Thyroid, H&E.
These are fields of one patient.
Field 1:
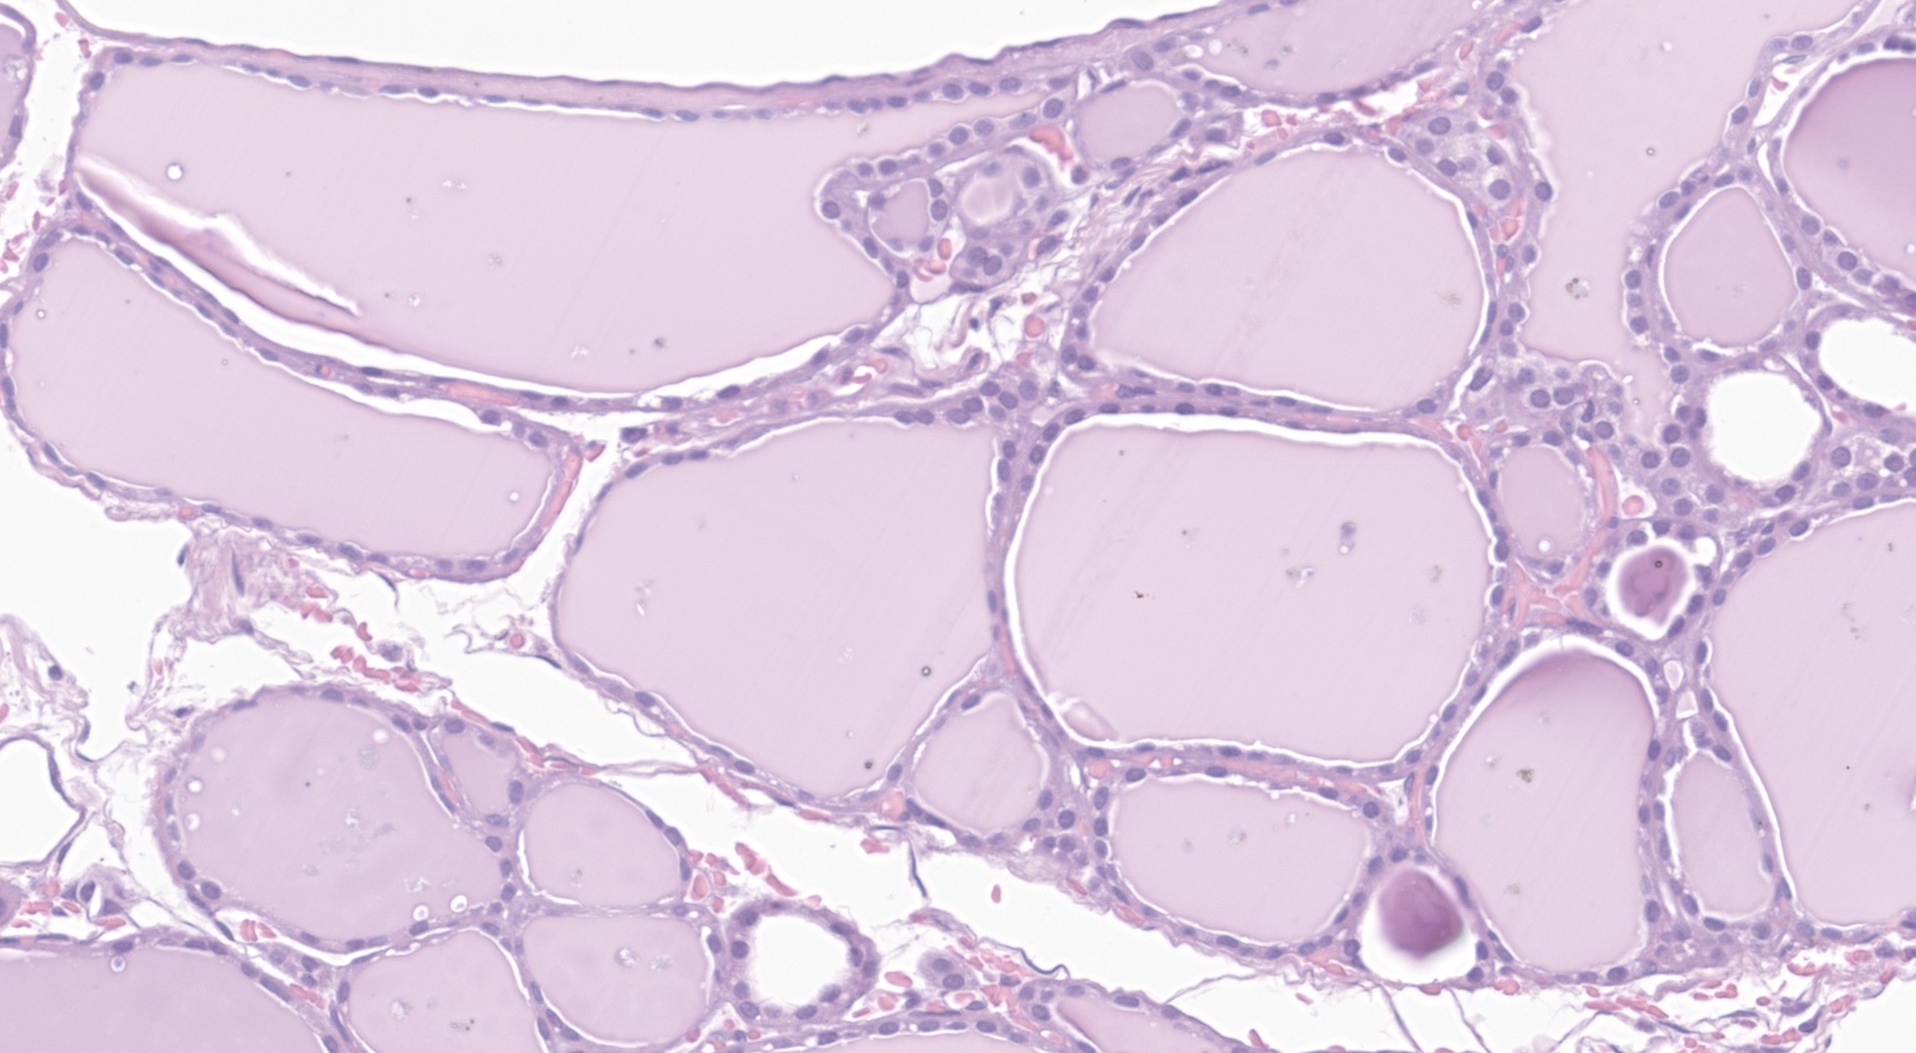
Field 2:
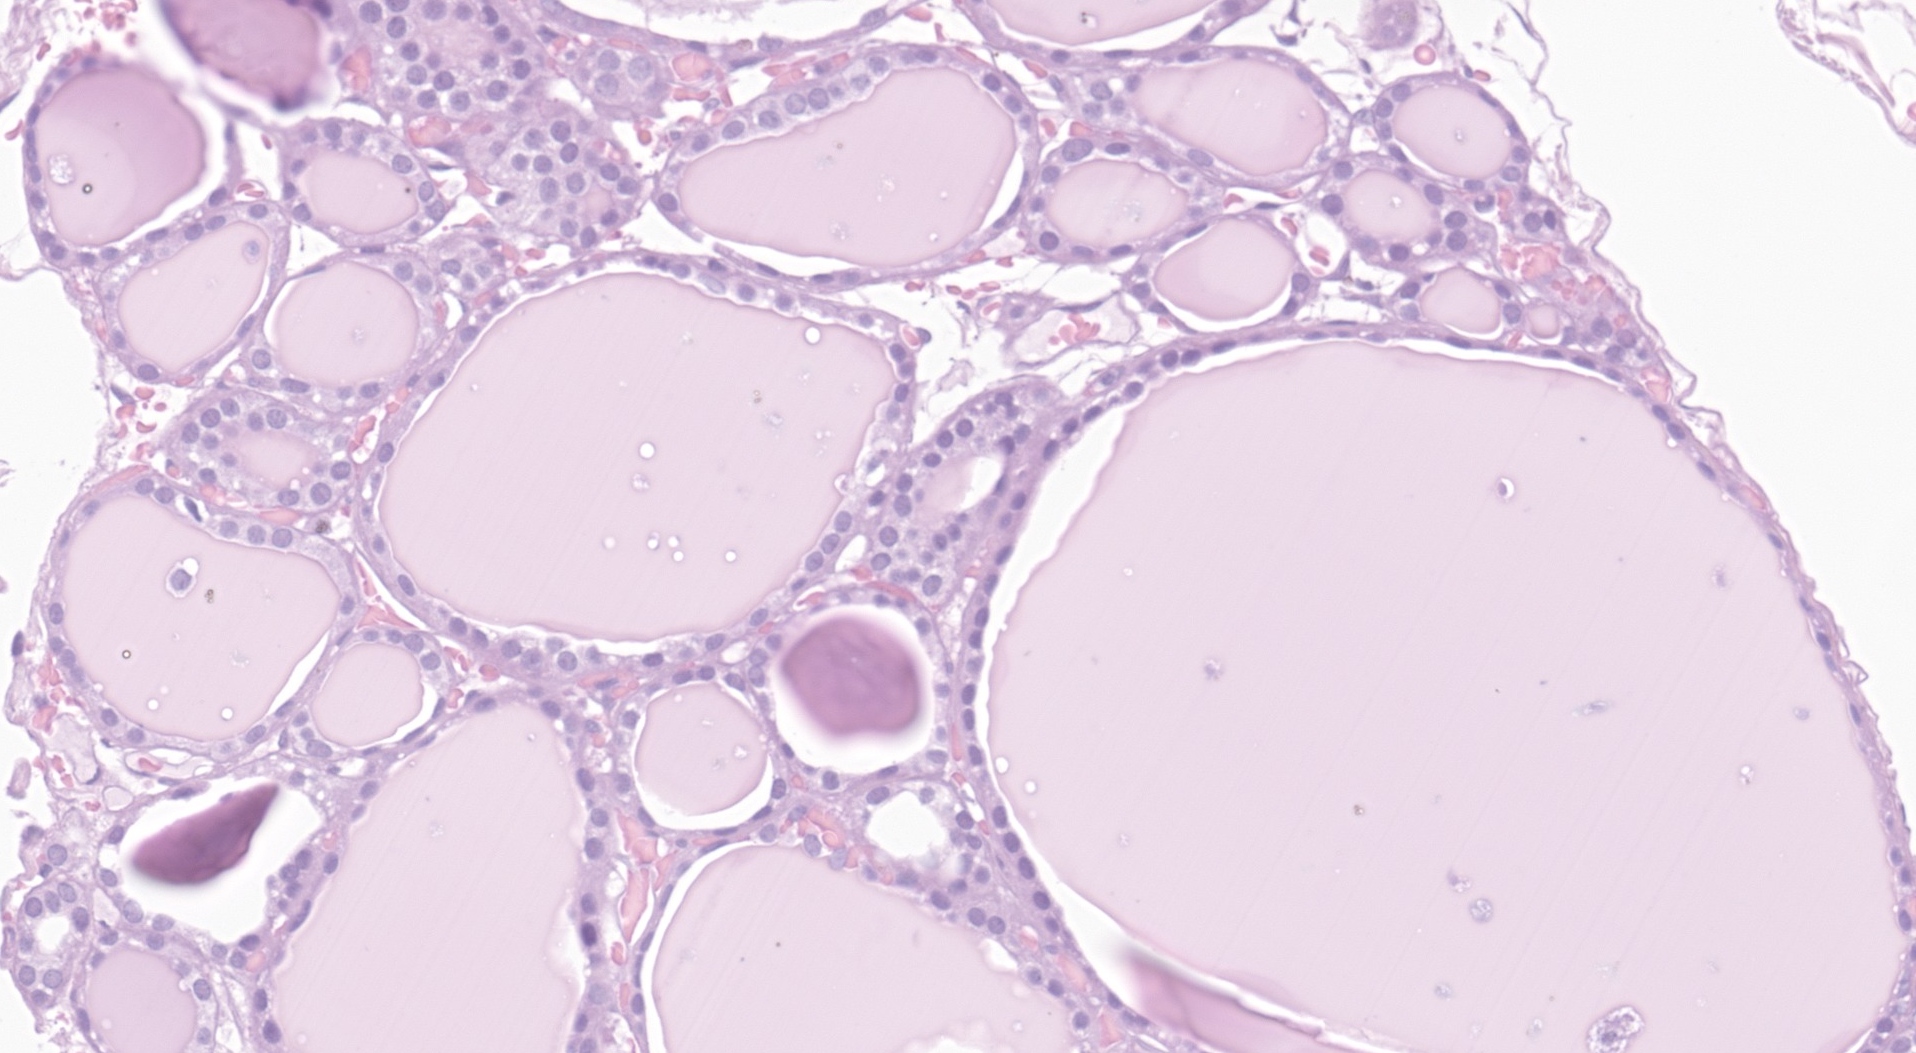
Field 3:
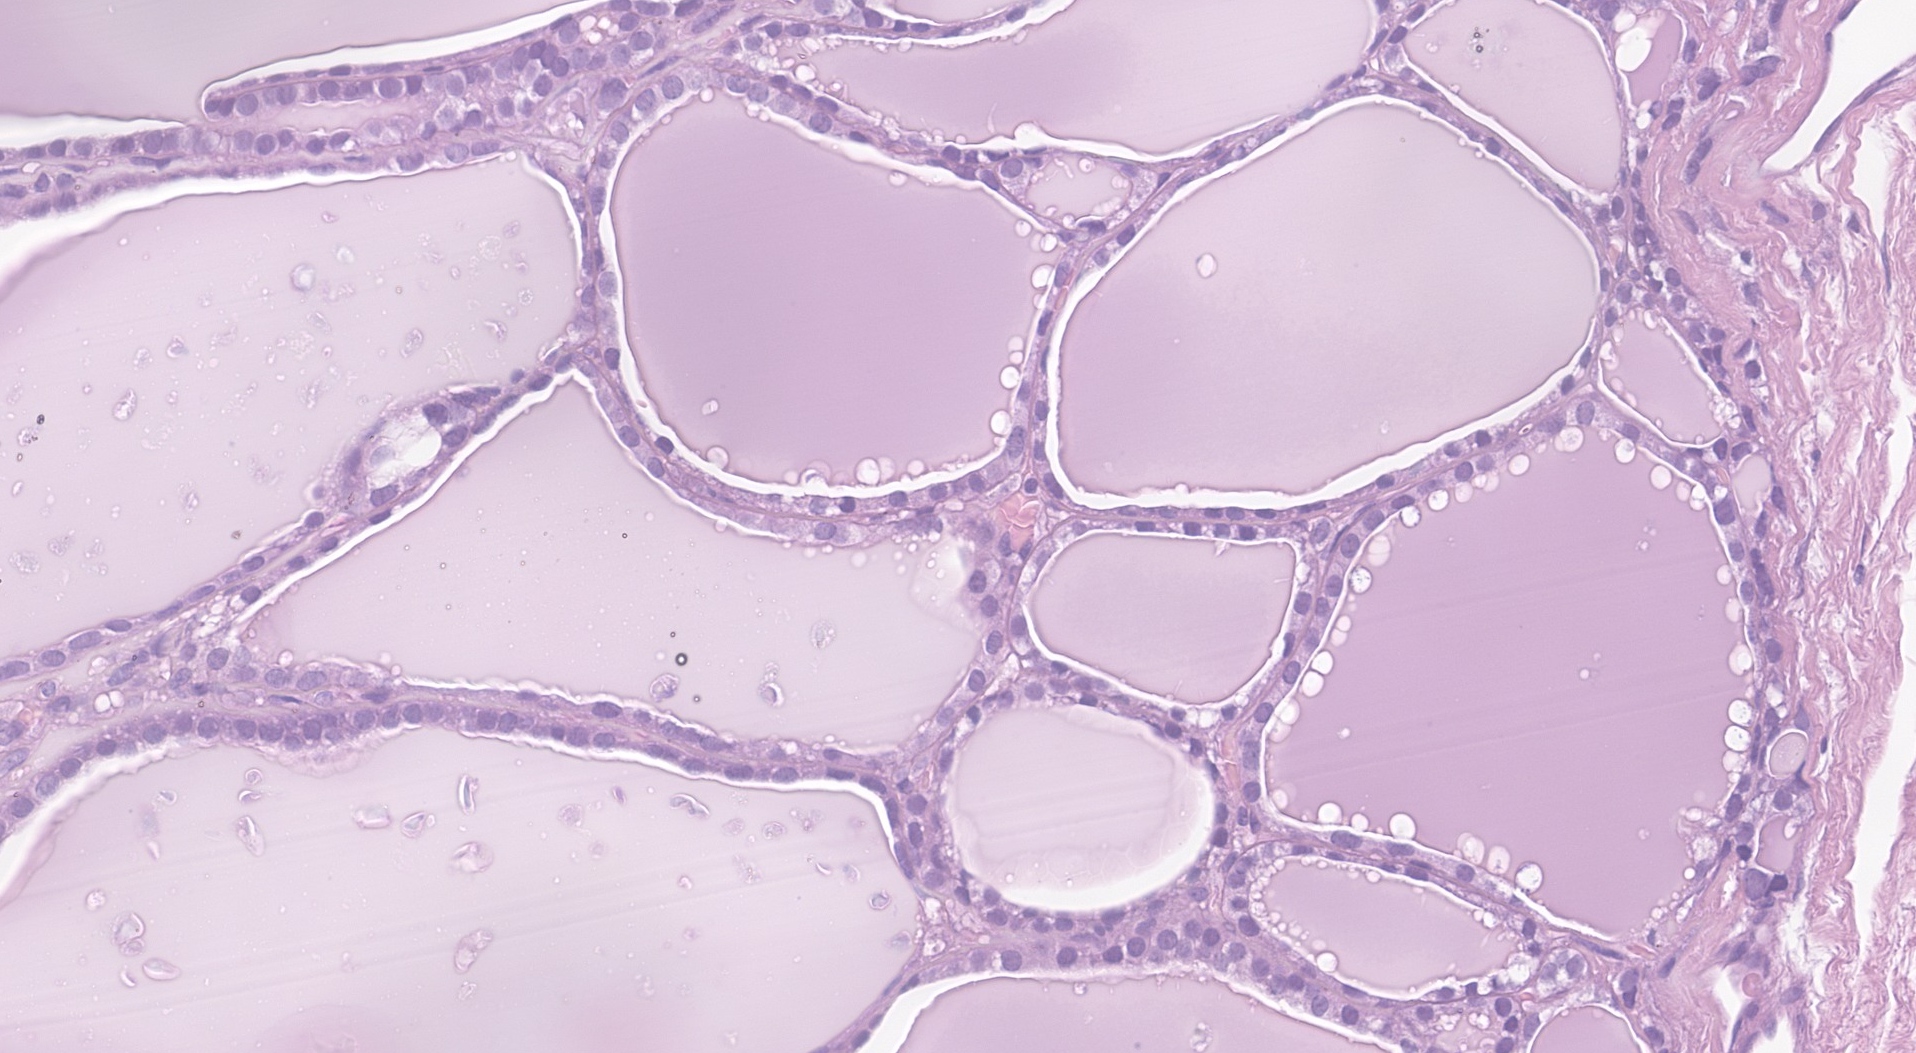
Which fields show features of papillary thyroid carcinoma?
None of them.